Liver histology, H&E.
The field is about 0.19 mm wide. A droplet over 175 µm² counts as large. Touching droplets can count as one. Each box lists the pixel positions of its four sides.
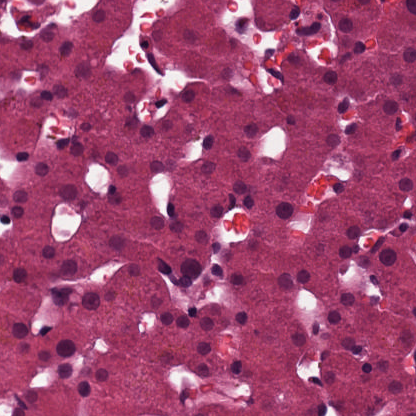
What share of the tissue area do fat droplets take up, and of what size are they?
Under 0.5%.
A single small droplet.